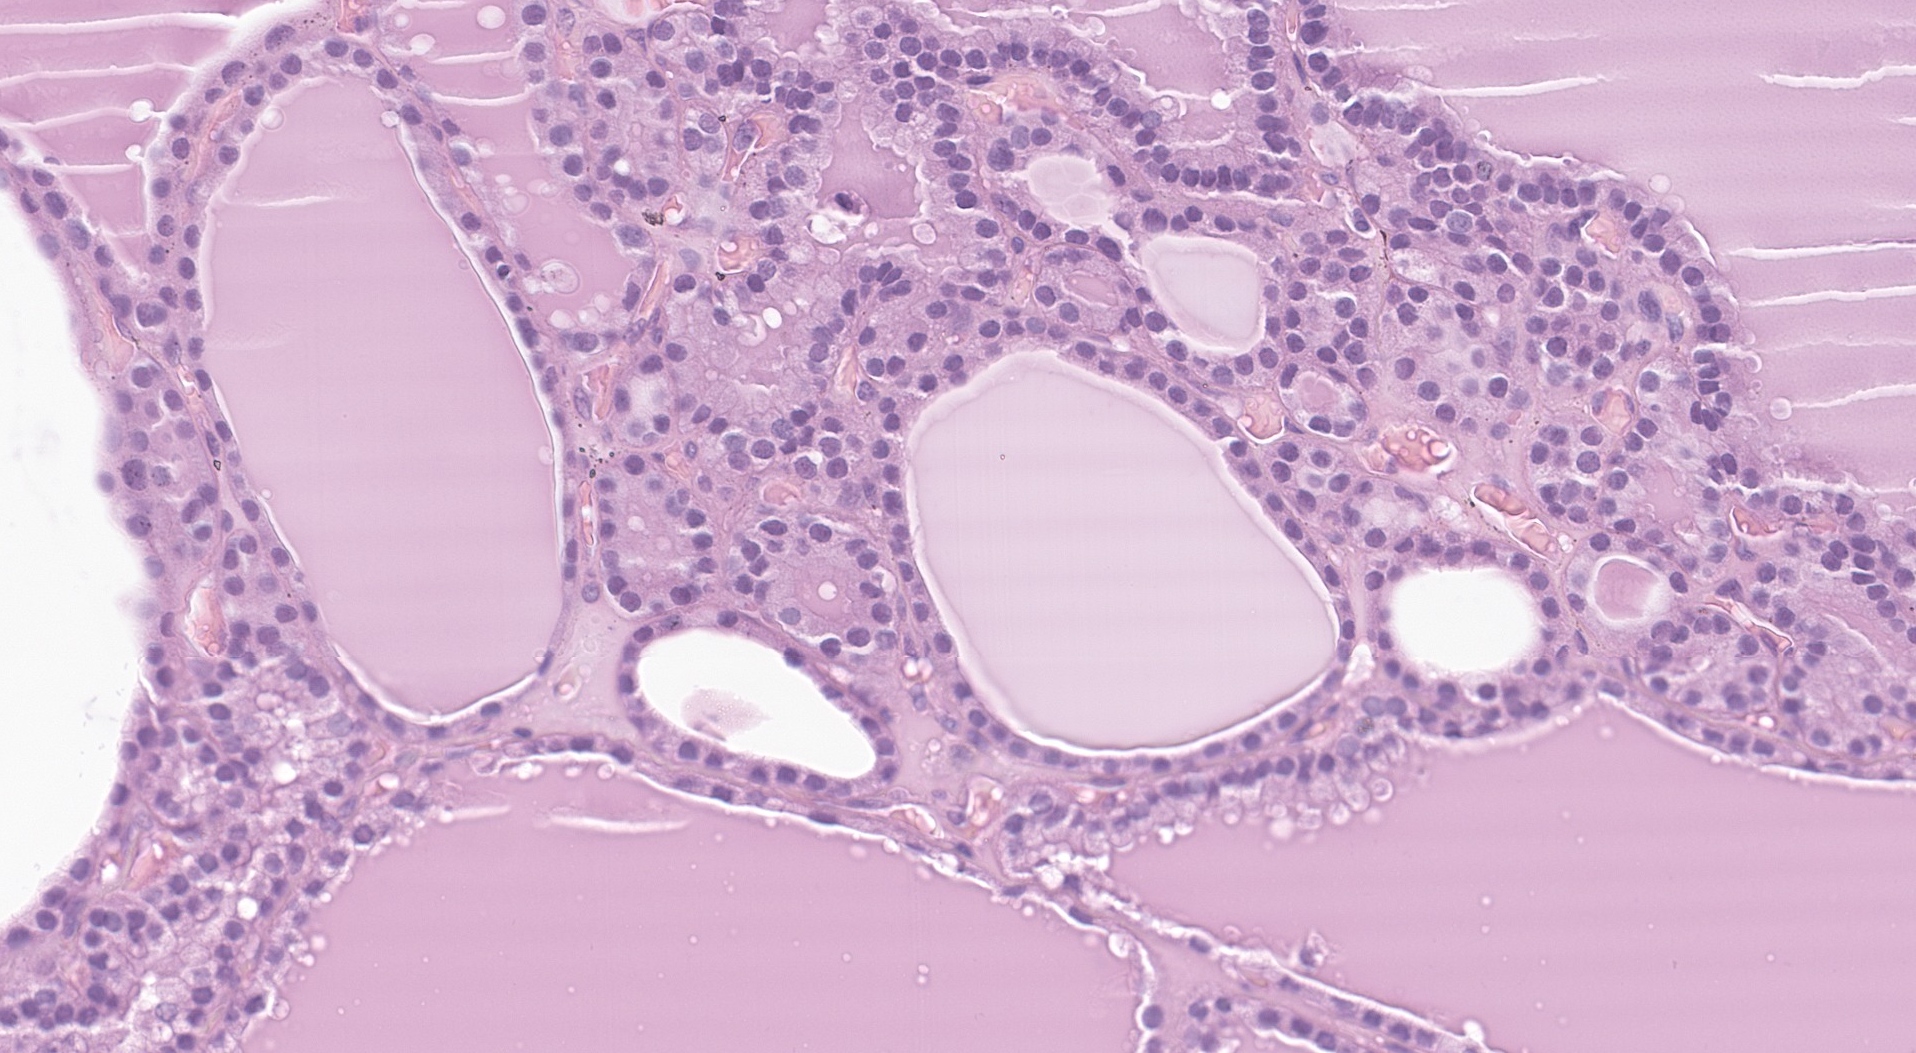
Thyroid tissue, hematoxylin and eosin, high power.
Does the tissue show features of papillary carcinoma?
No. This thyroid tissue does not look like papillary carcinoma.